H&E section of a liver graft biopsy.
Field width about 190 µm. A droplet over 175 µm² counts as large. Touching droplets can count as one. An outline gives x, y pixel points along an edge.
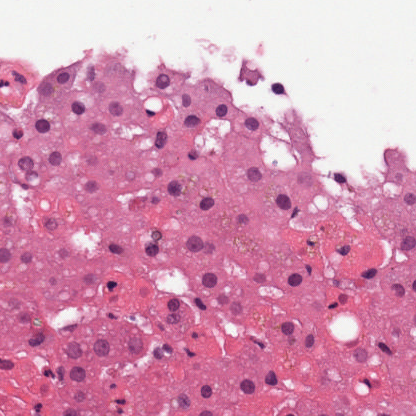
Steatosis: about 1.4% of the tissue area
Pattern: only small droplets
Droplets: about 20 small droplets